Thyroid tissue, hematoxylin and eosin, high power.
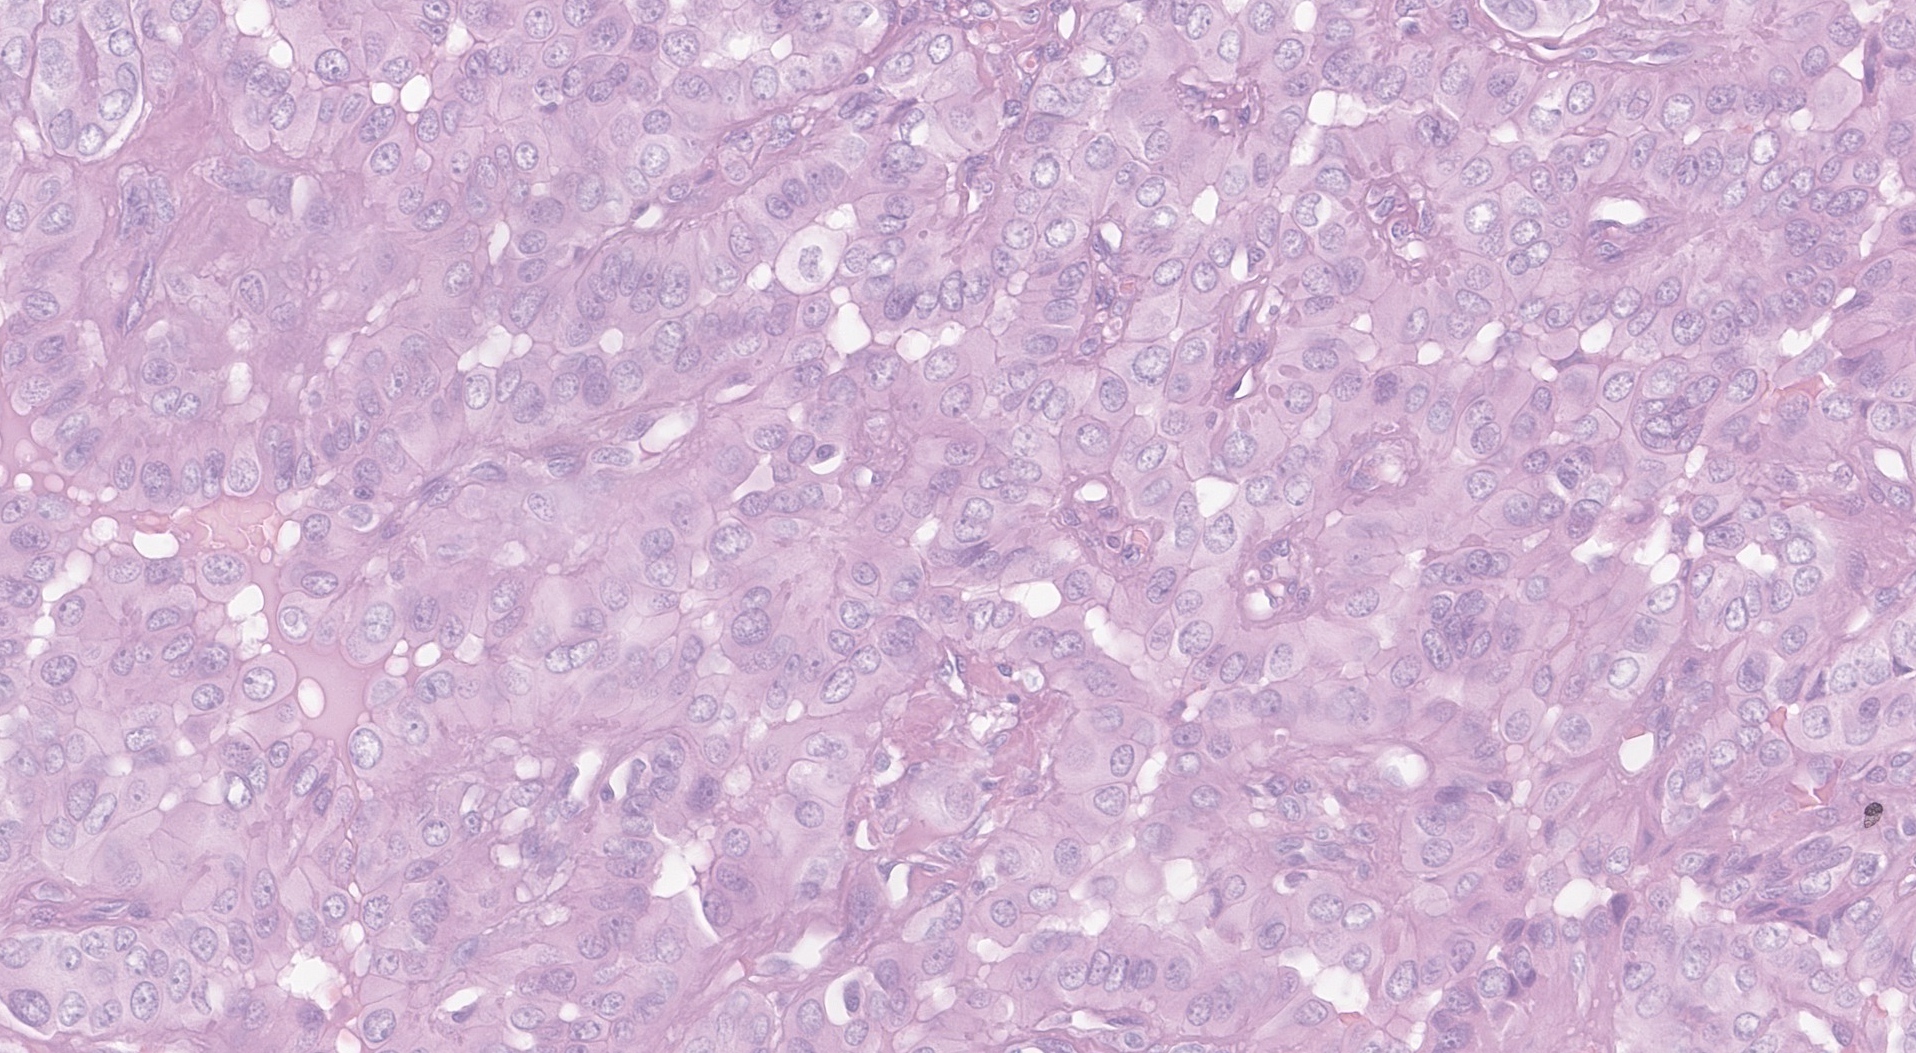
The findings are consistent with papillary carcinoma of the thyroid.